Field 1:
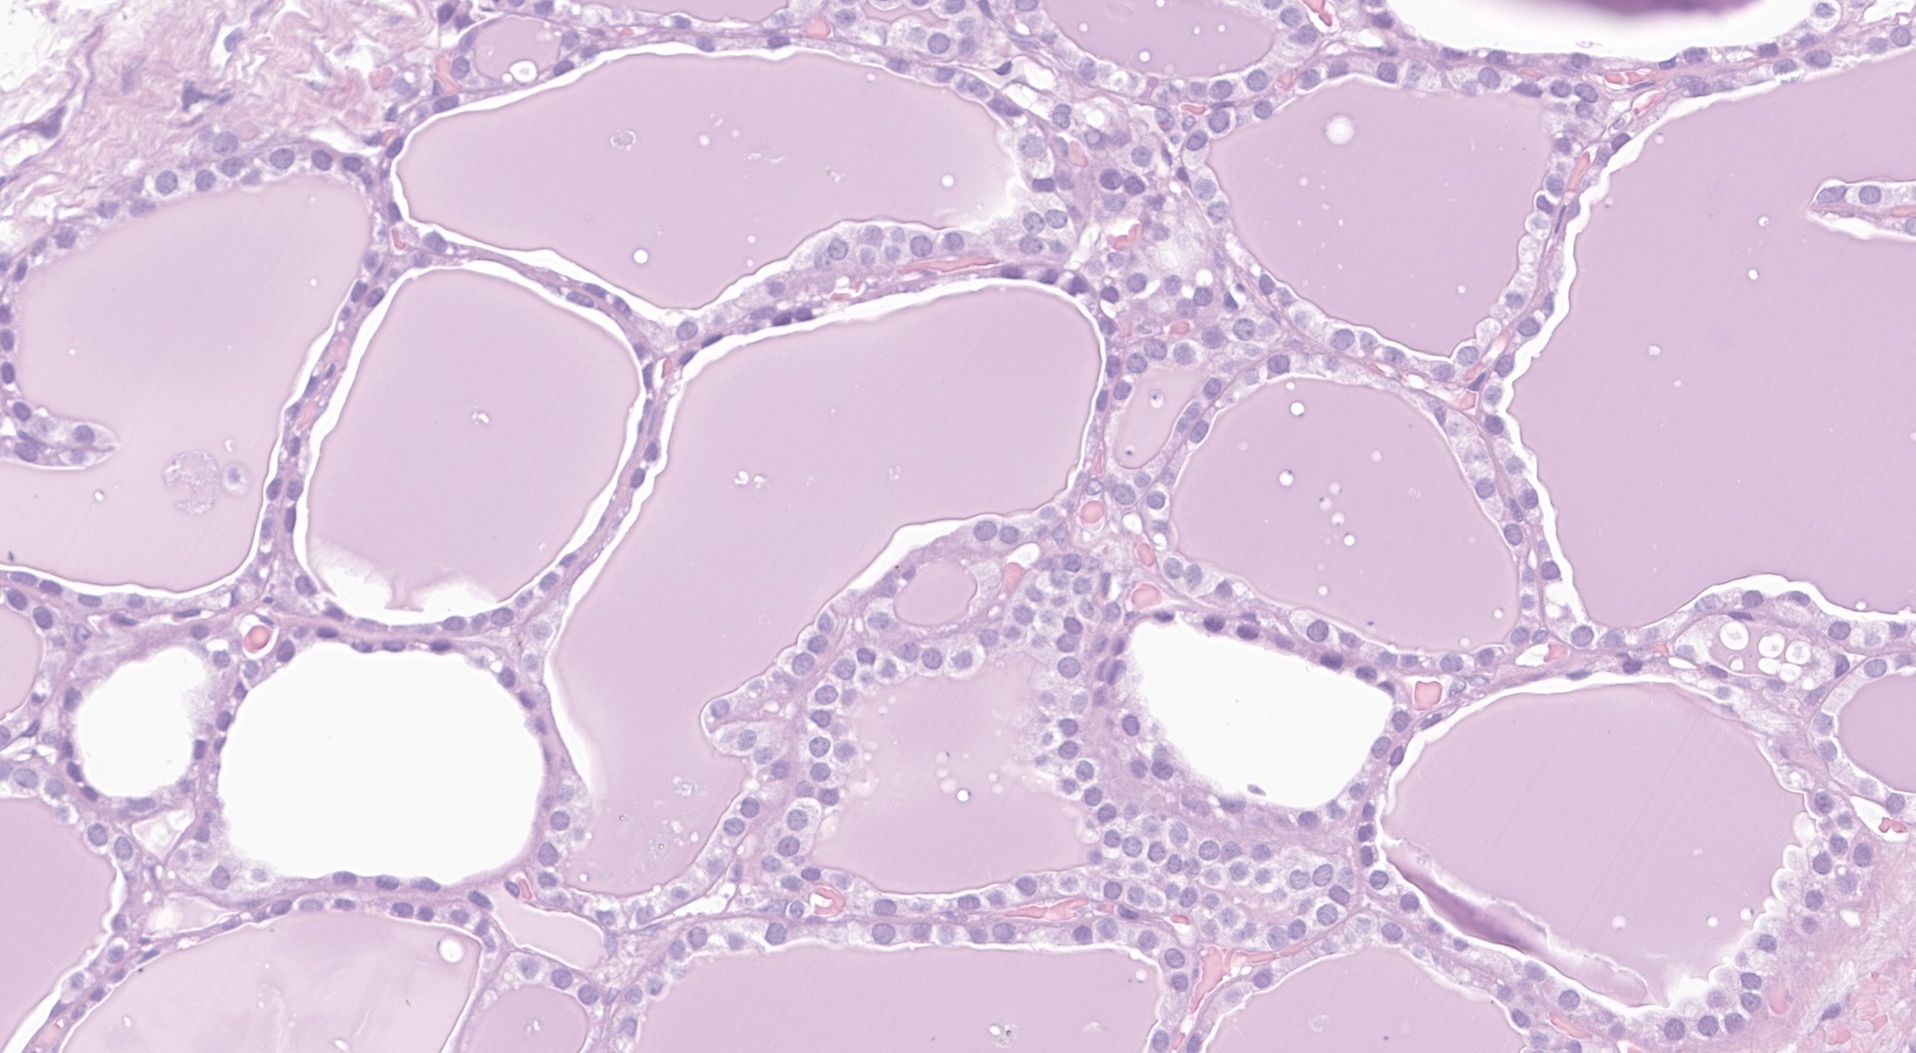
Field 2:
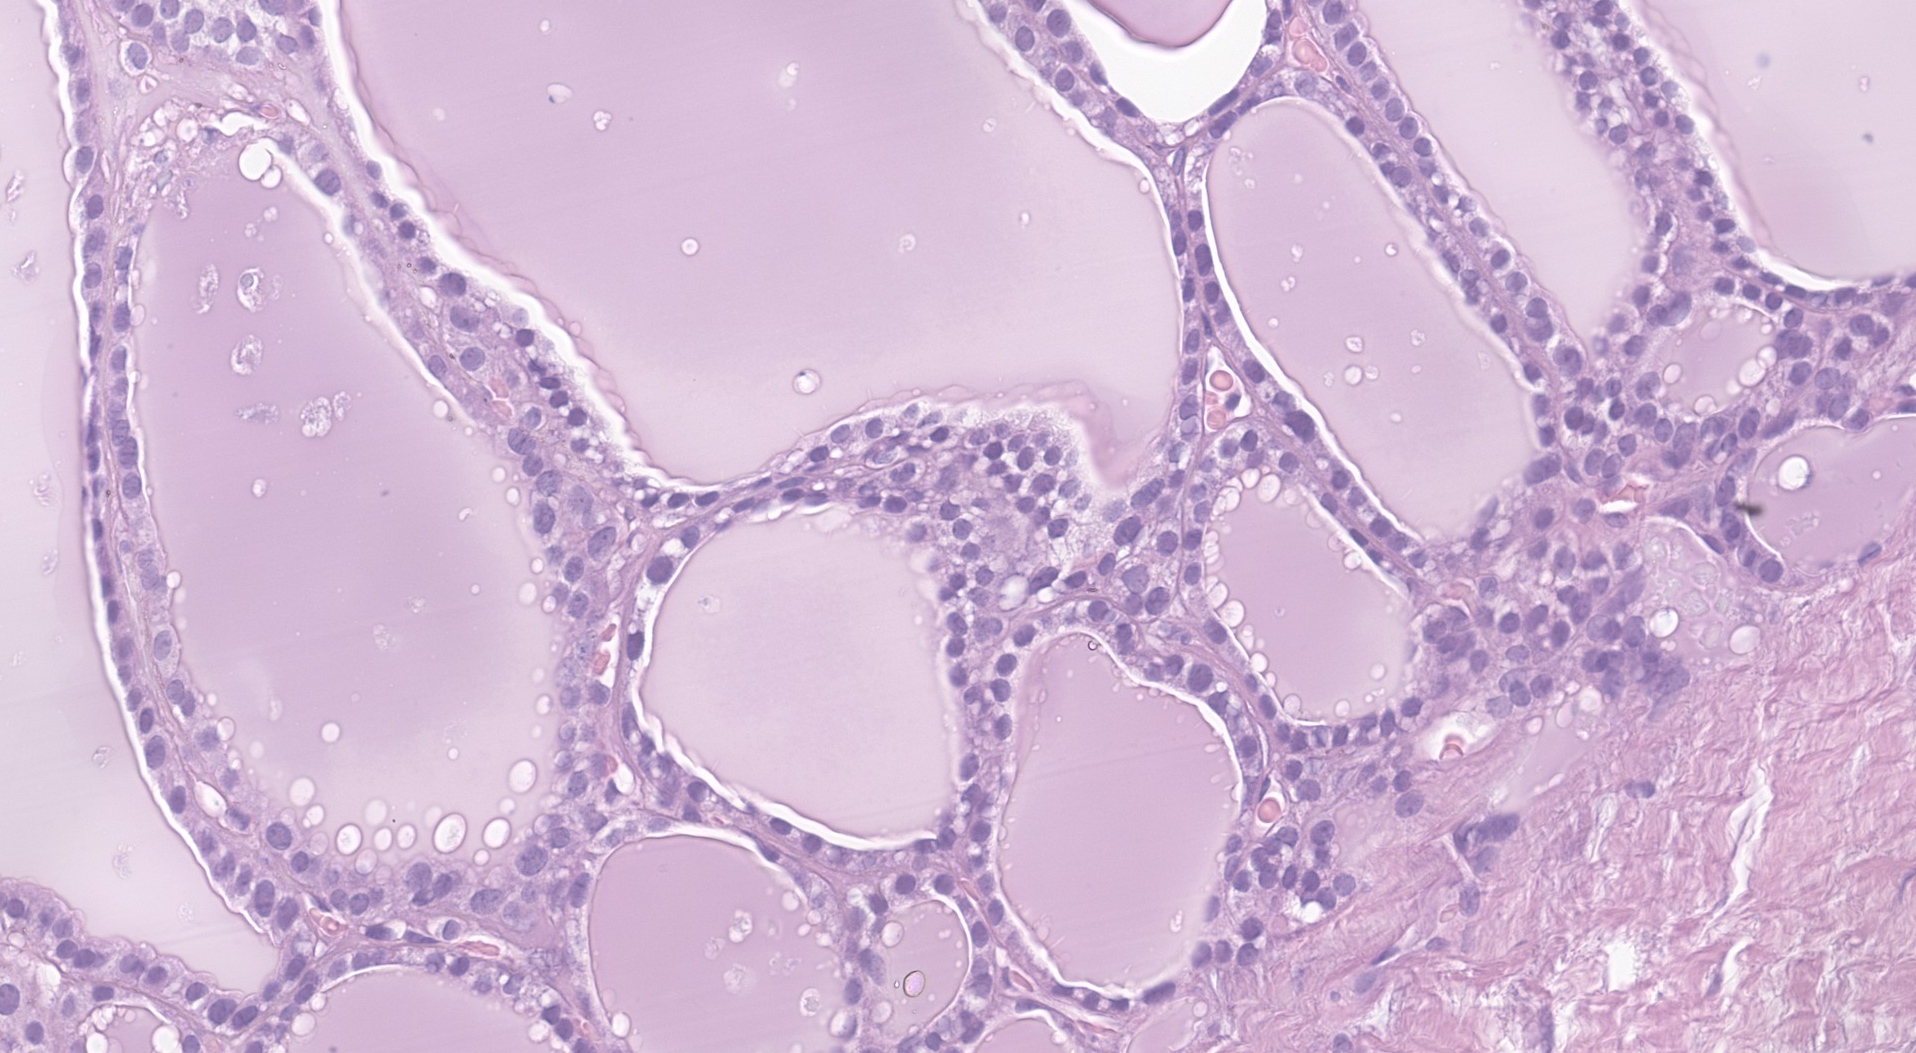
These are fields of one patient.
H&E section of a thyroid gland.
This thyroid tissue does not look like papillary carcinoma.